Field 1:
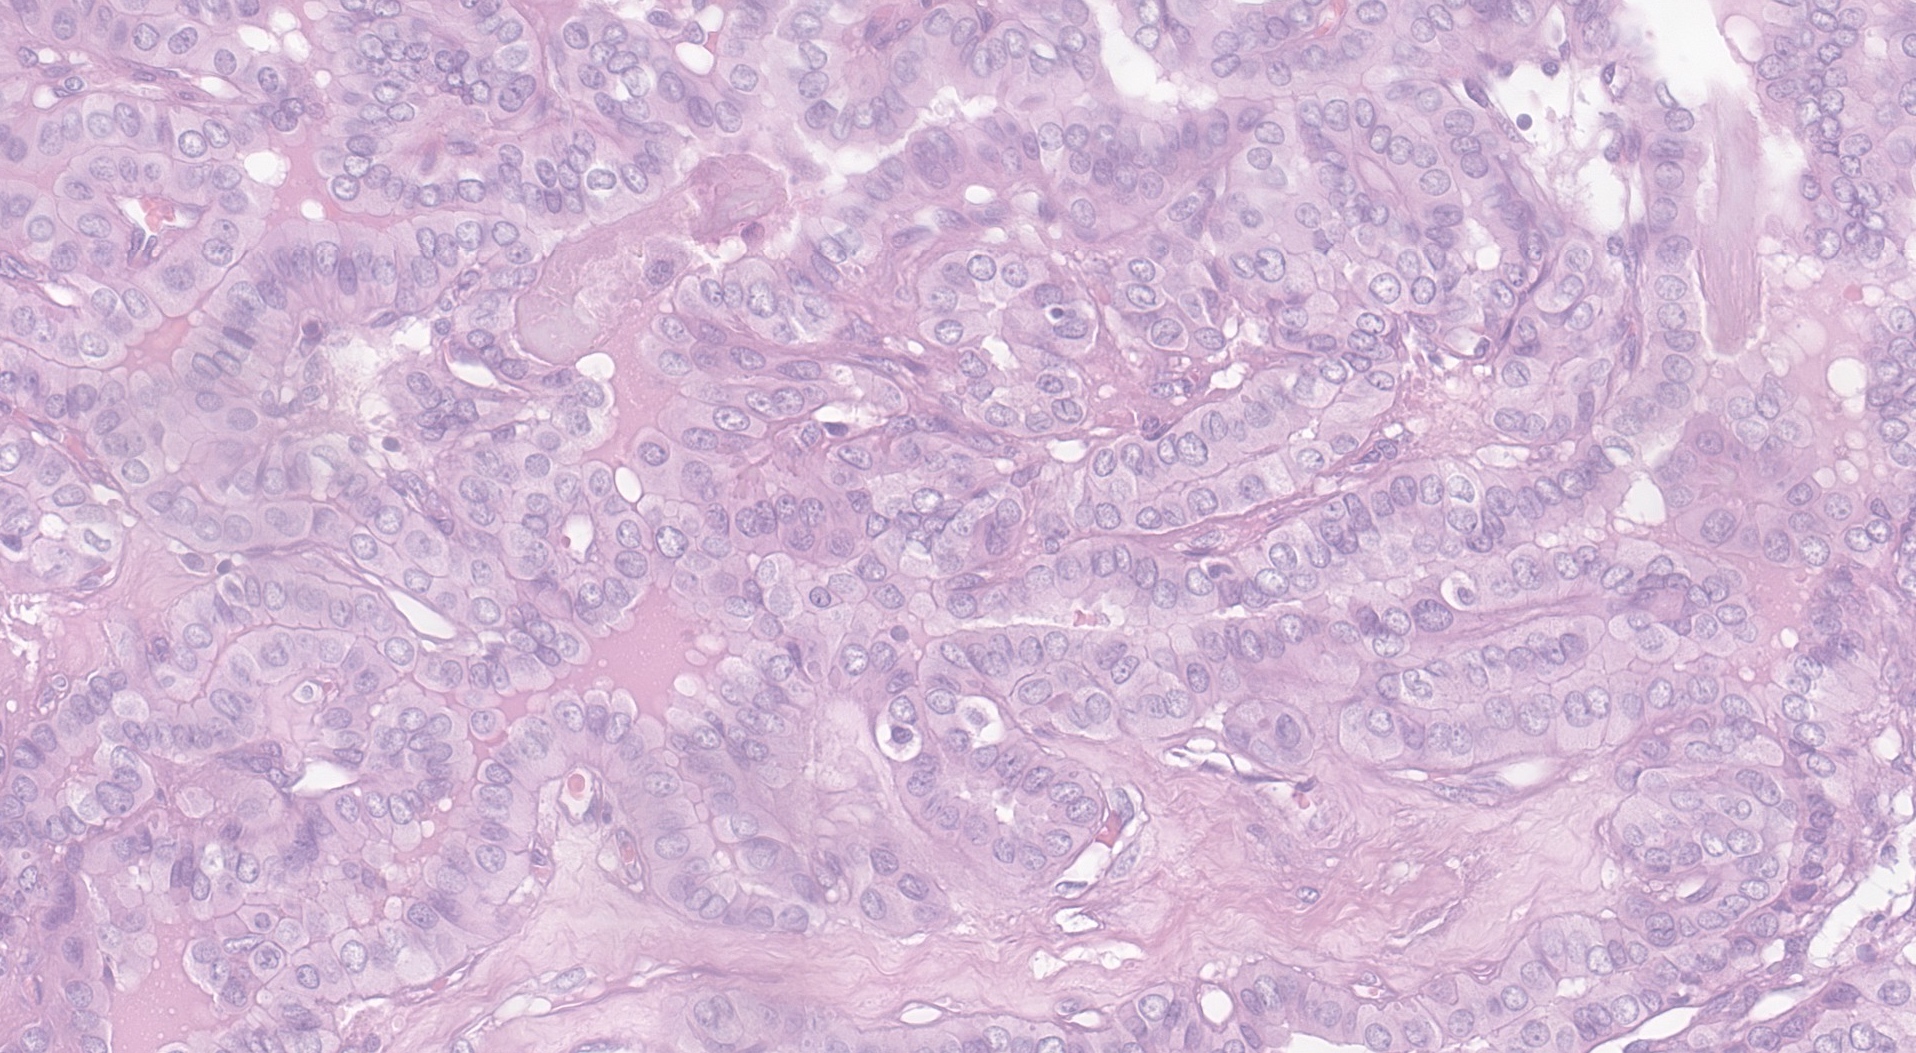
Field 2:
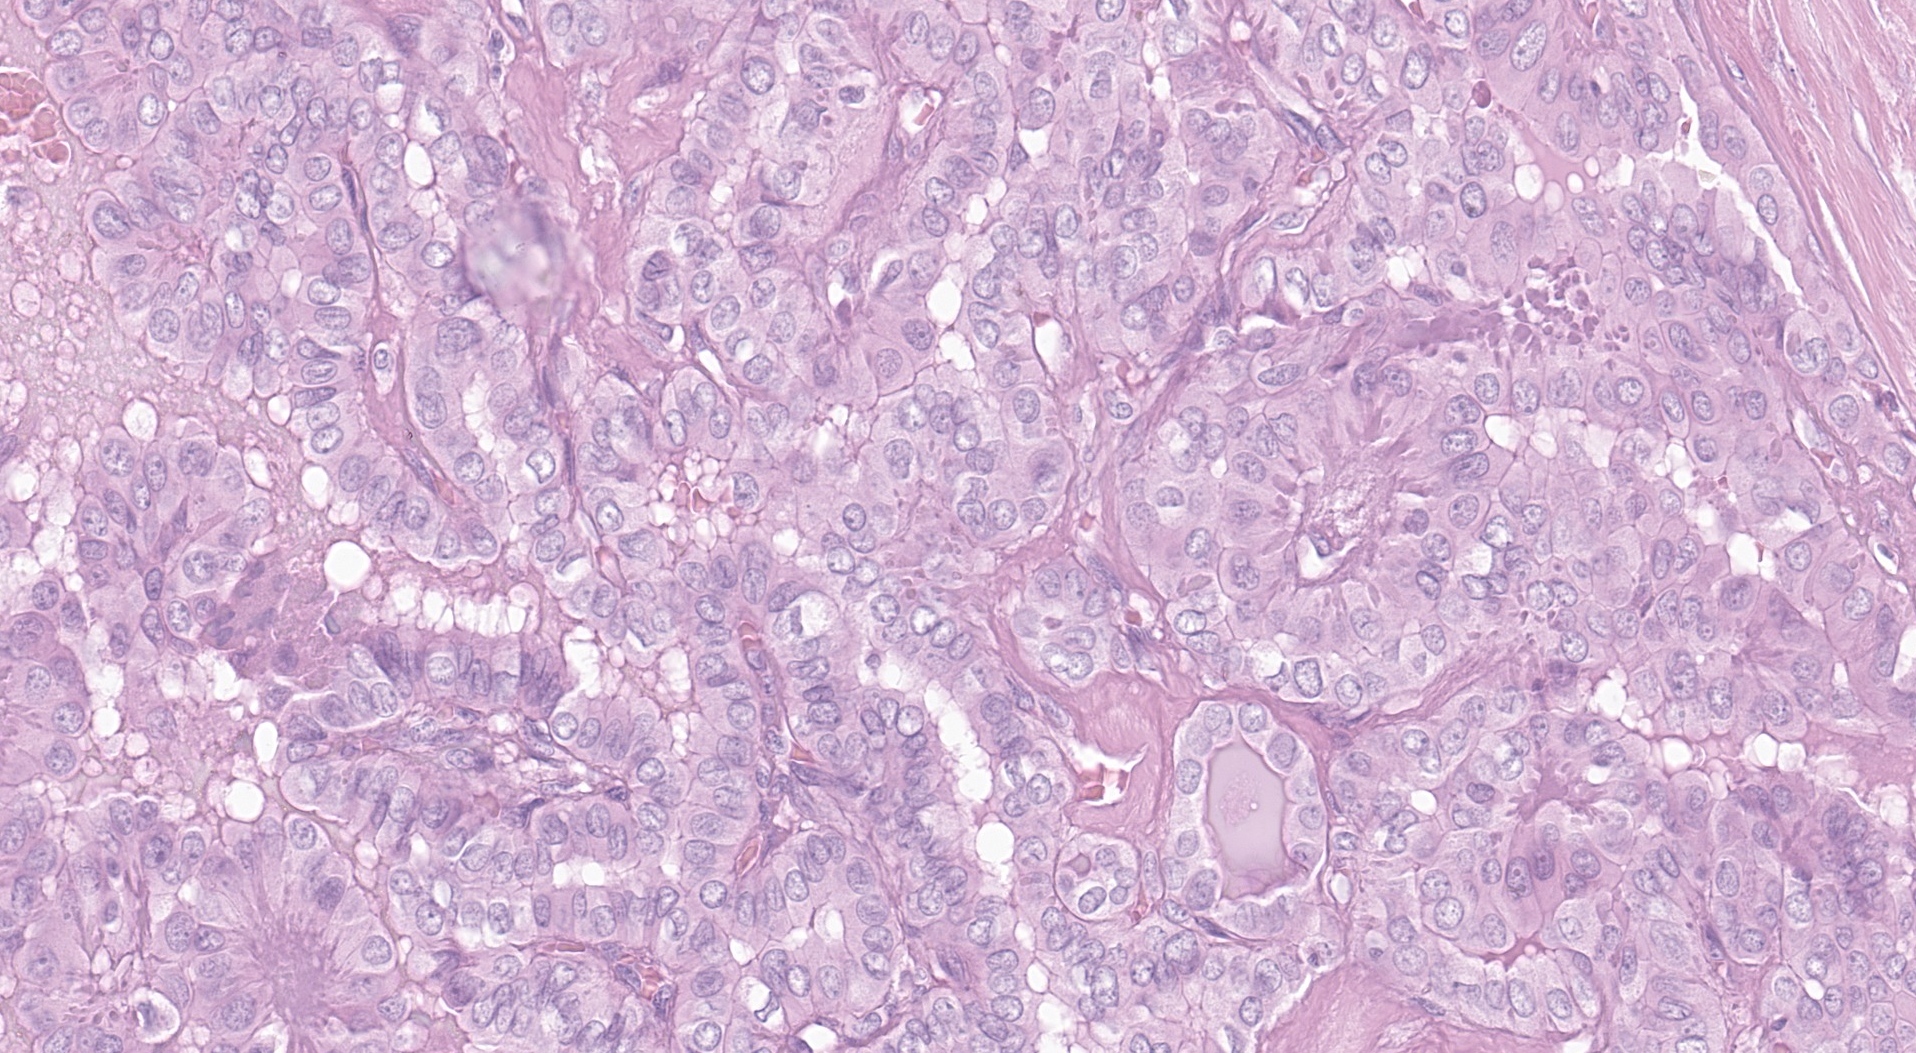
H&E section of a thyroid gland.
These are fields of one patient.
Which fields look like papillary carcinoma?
Fields 1 and 2.